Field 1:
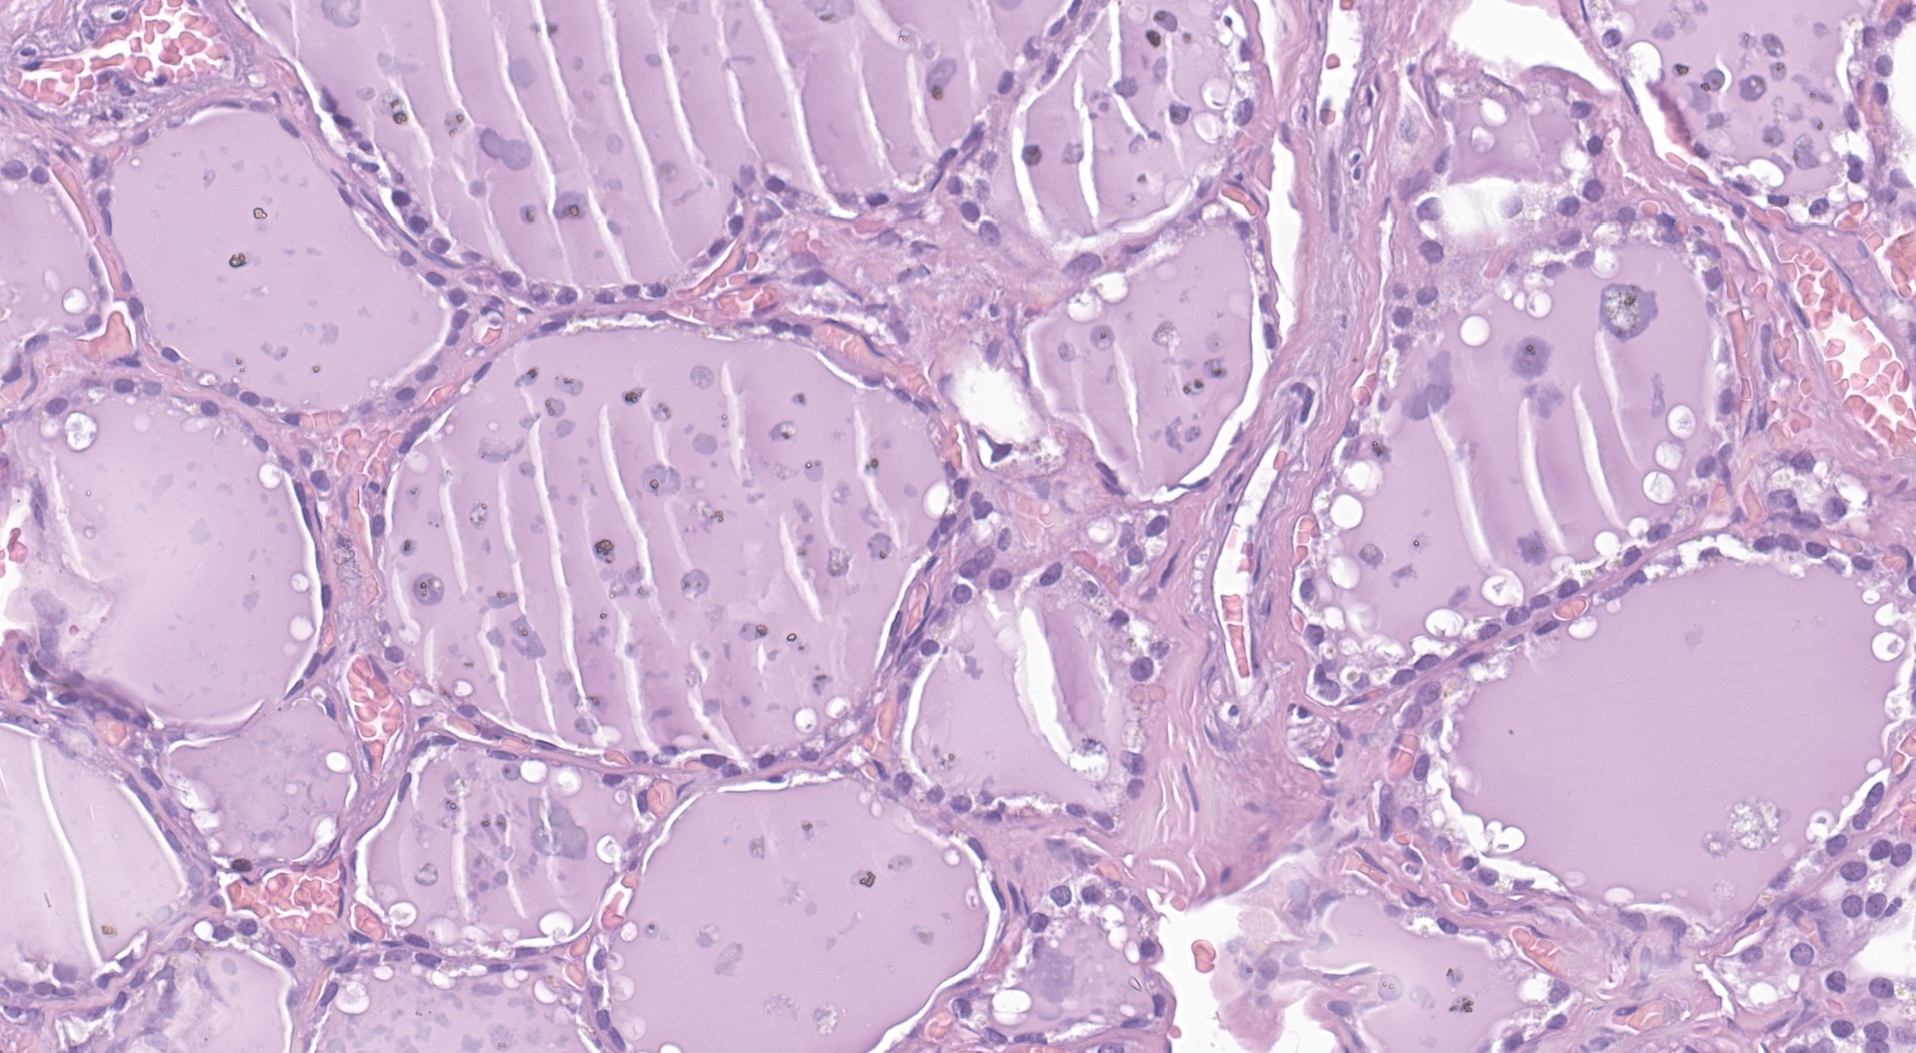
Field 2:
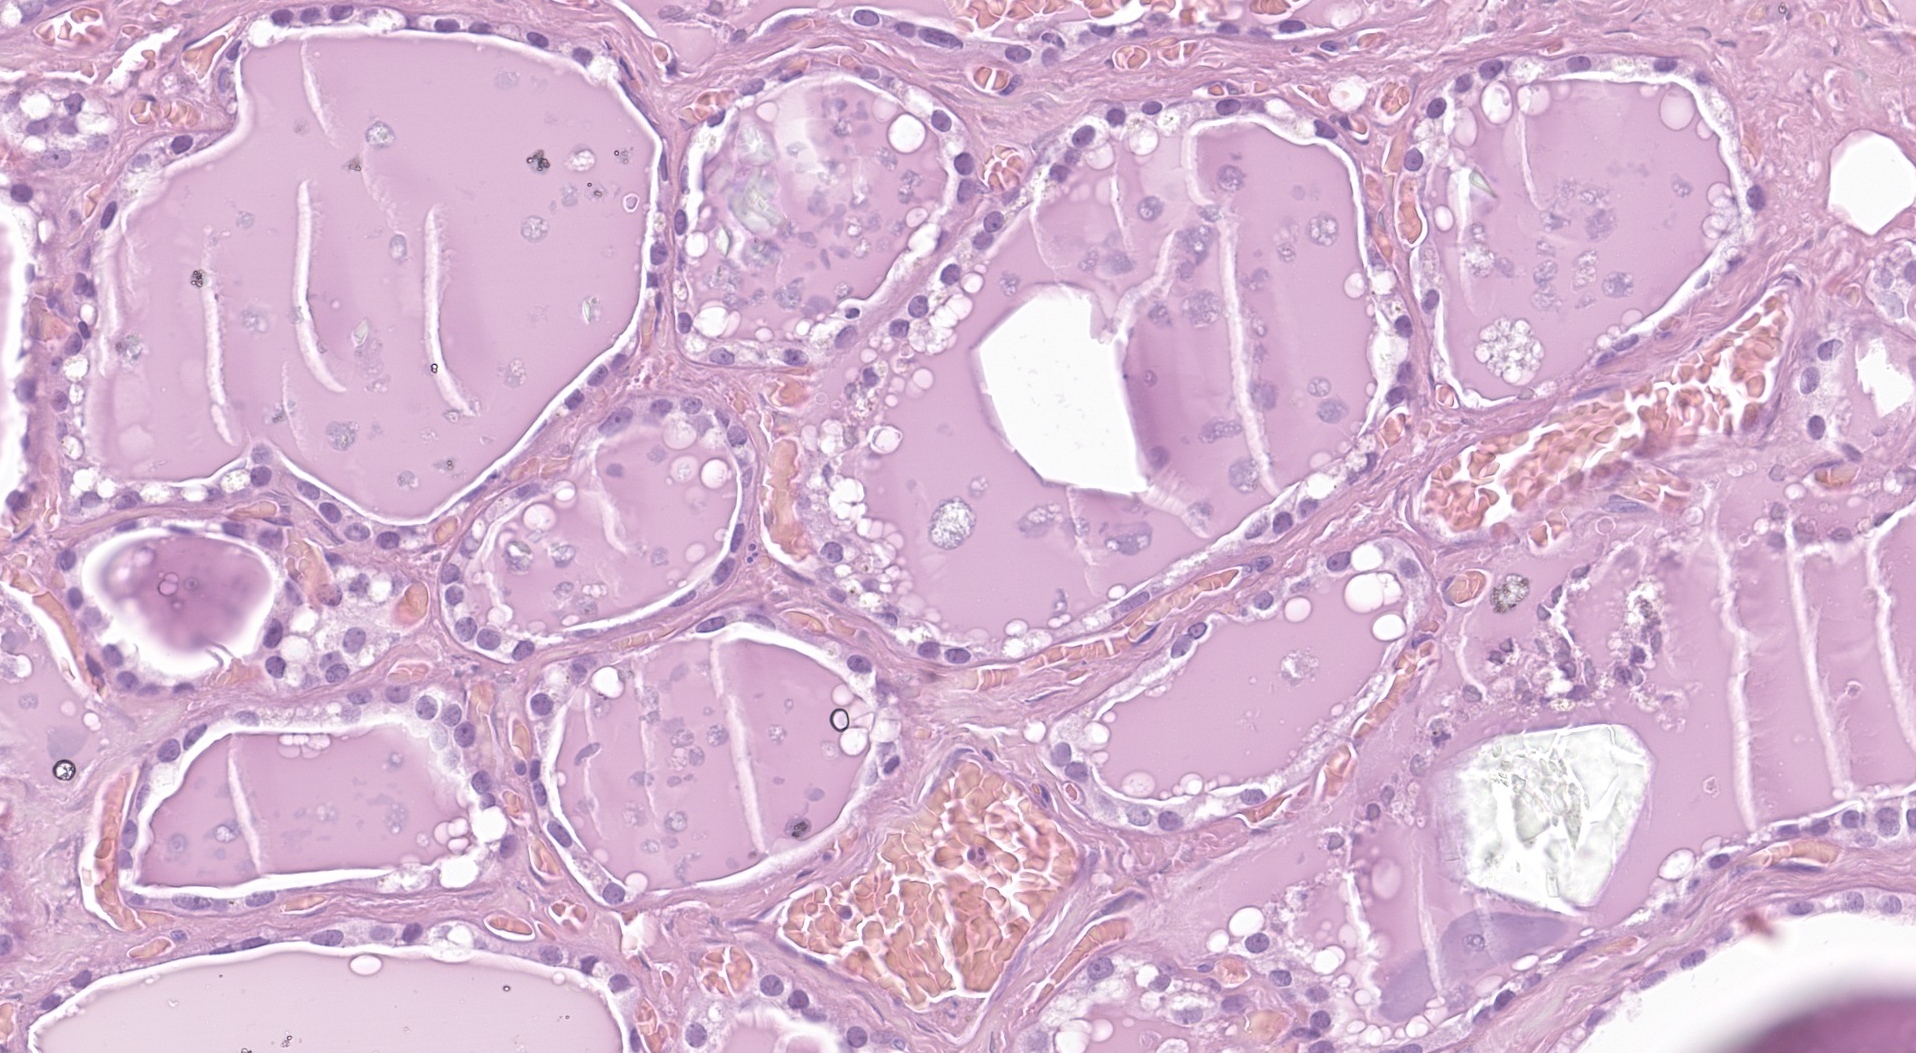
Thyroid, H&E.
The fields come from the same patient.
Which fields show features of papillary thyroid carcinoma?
None of them.